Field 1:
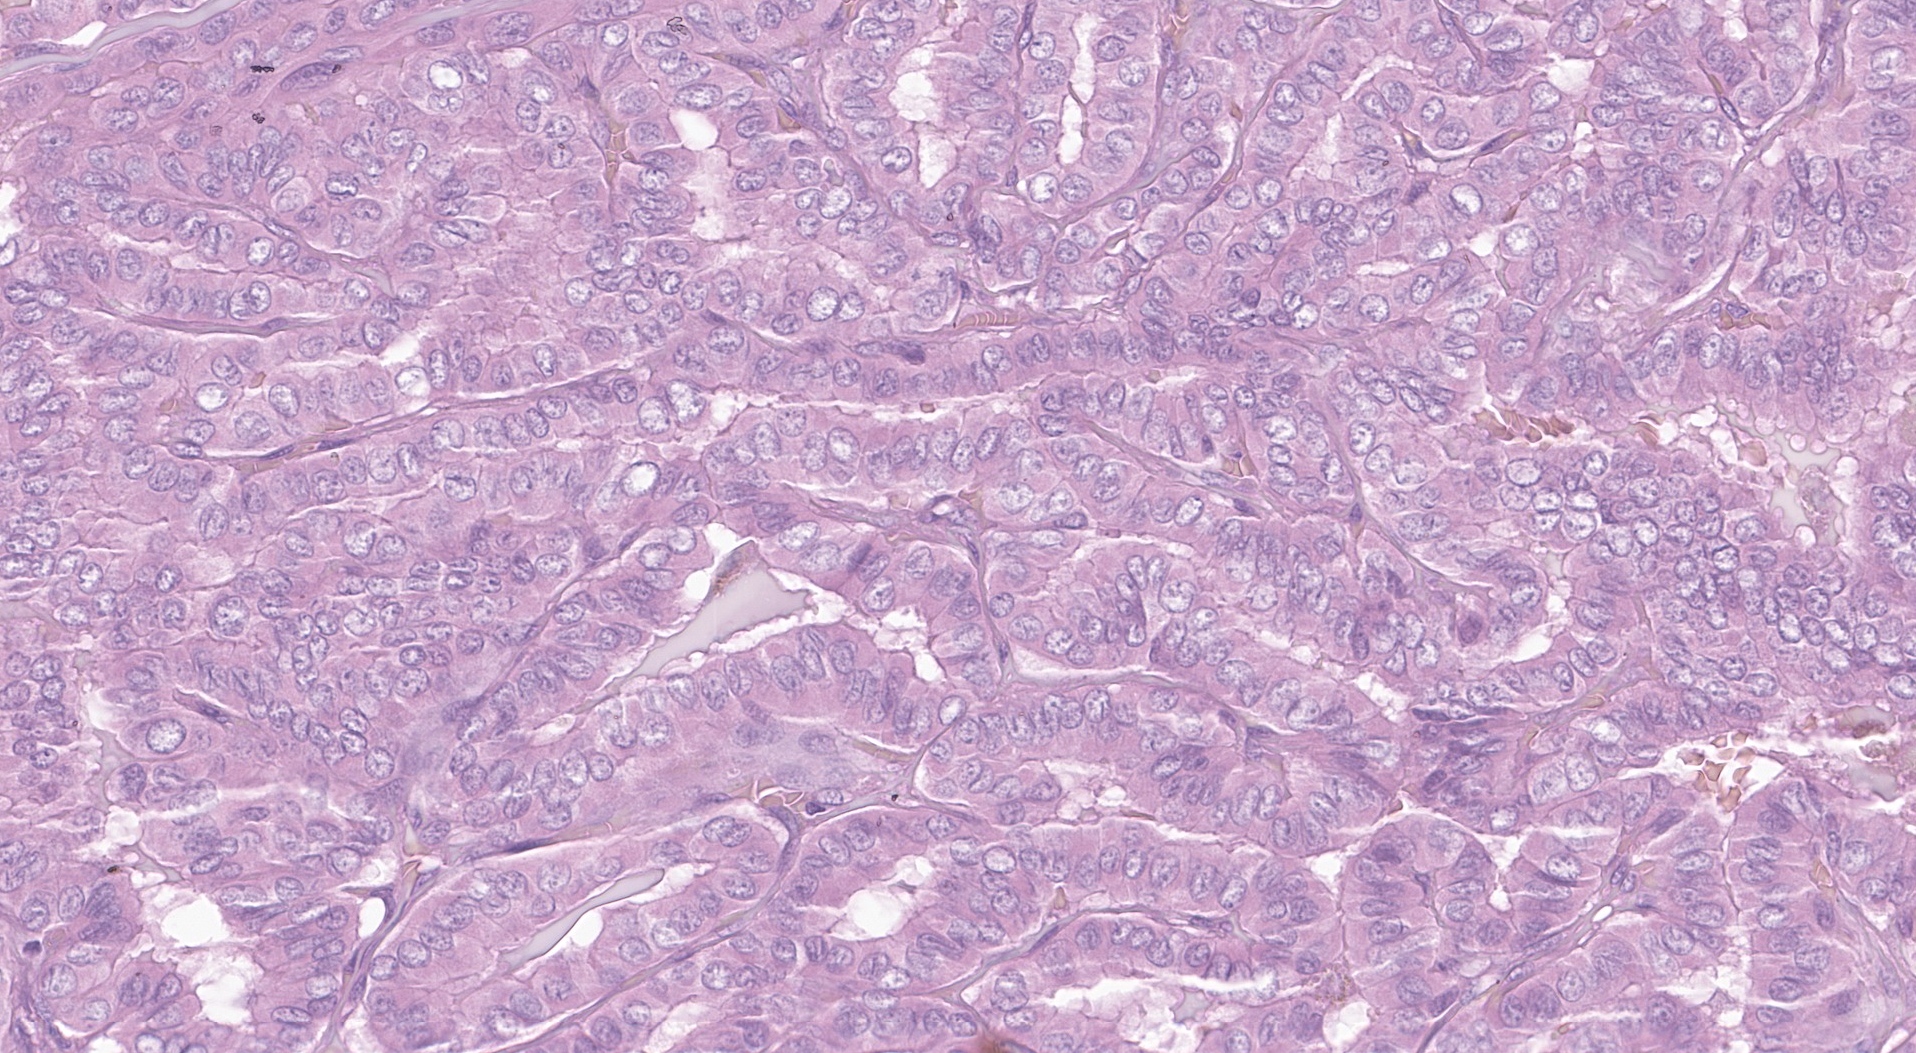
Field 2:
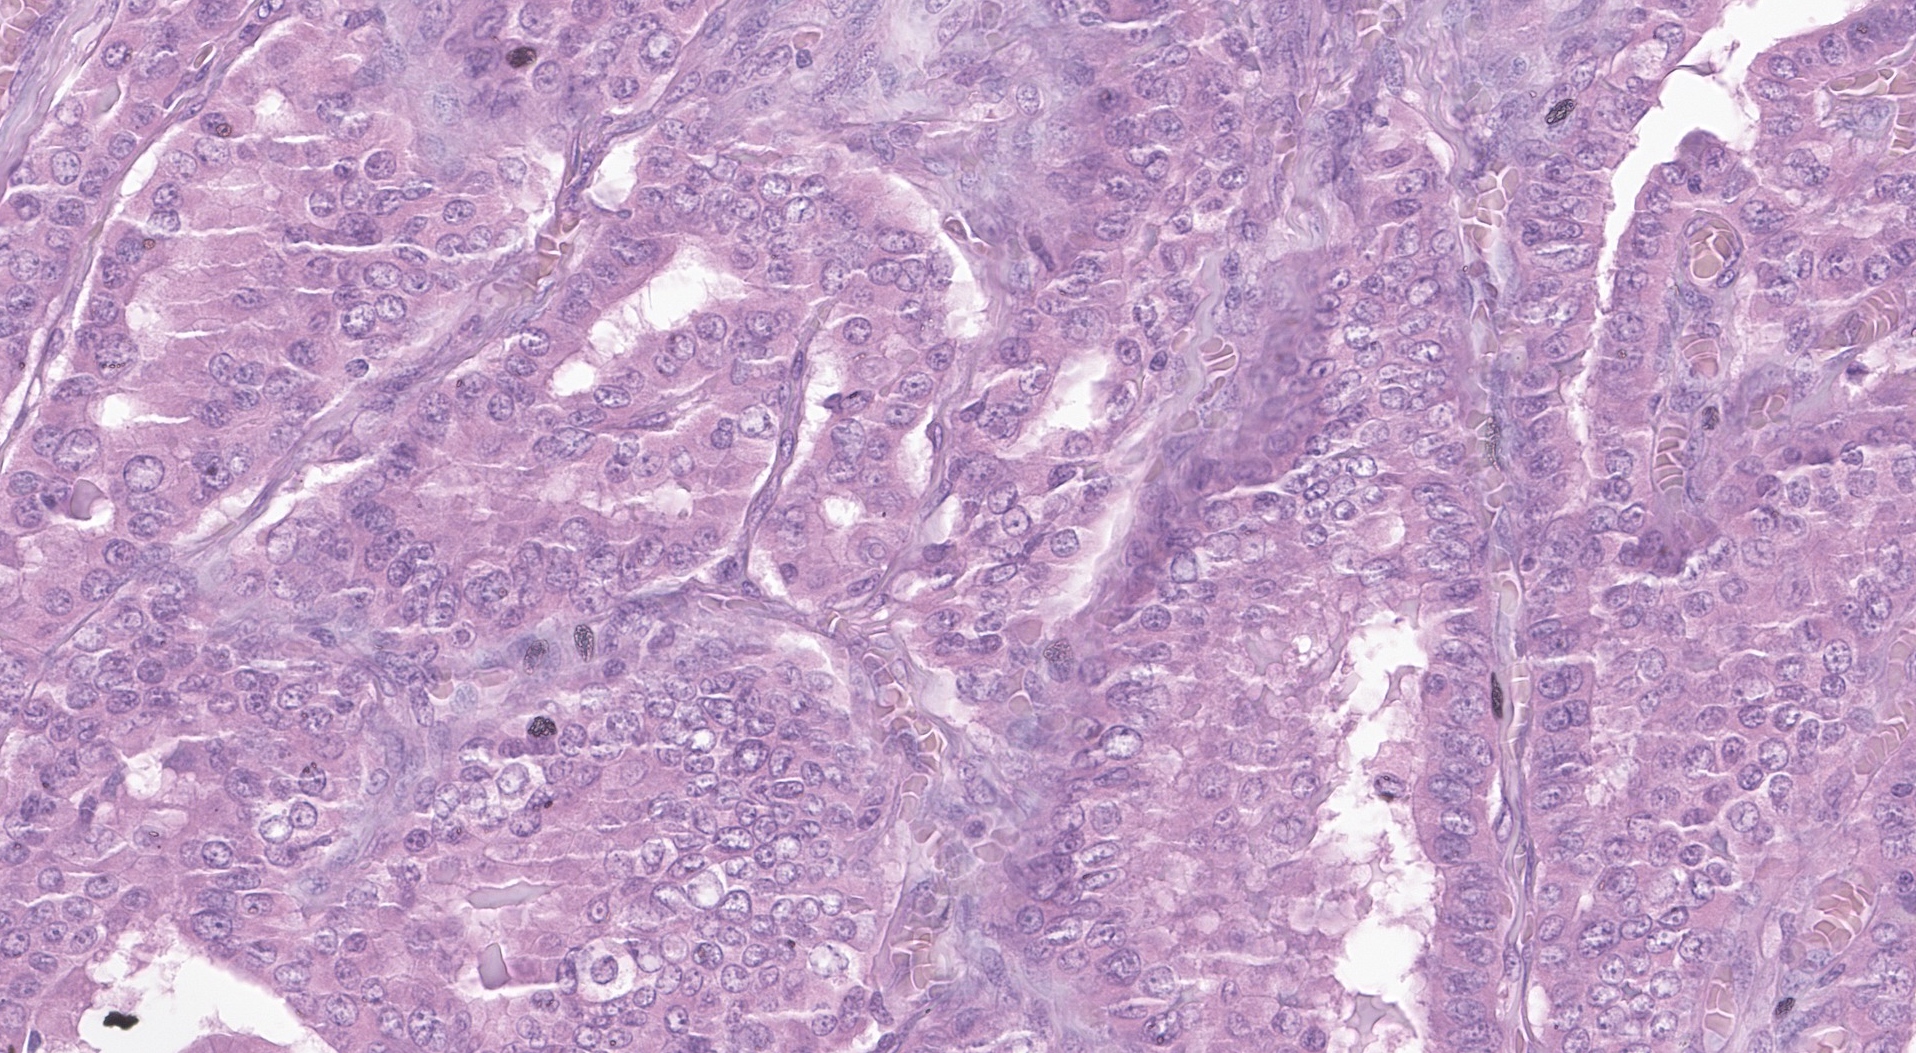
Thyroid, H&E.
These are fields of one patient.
Microscopy: features of papillary thyroid carcinoma (PTC).